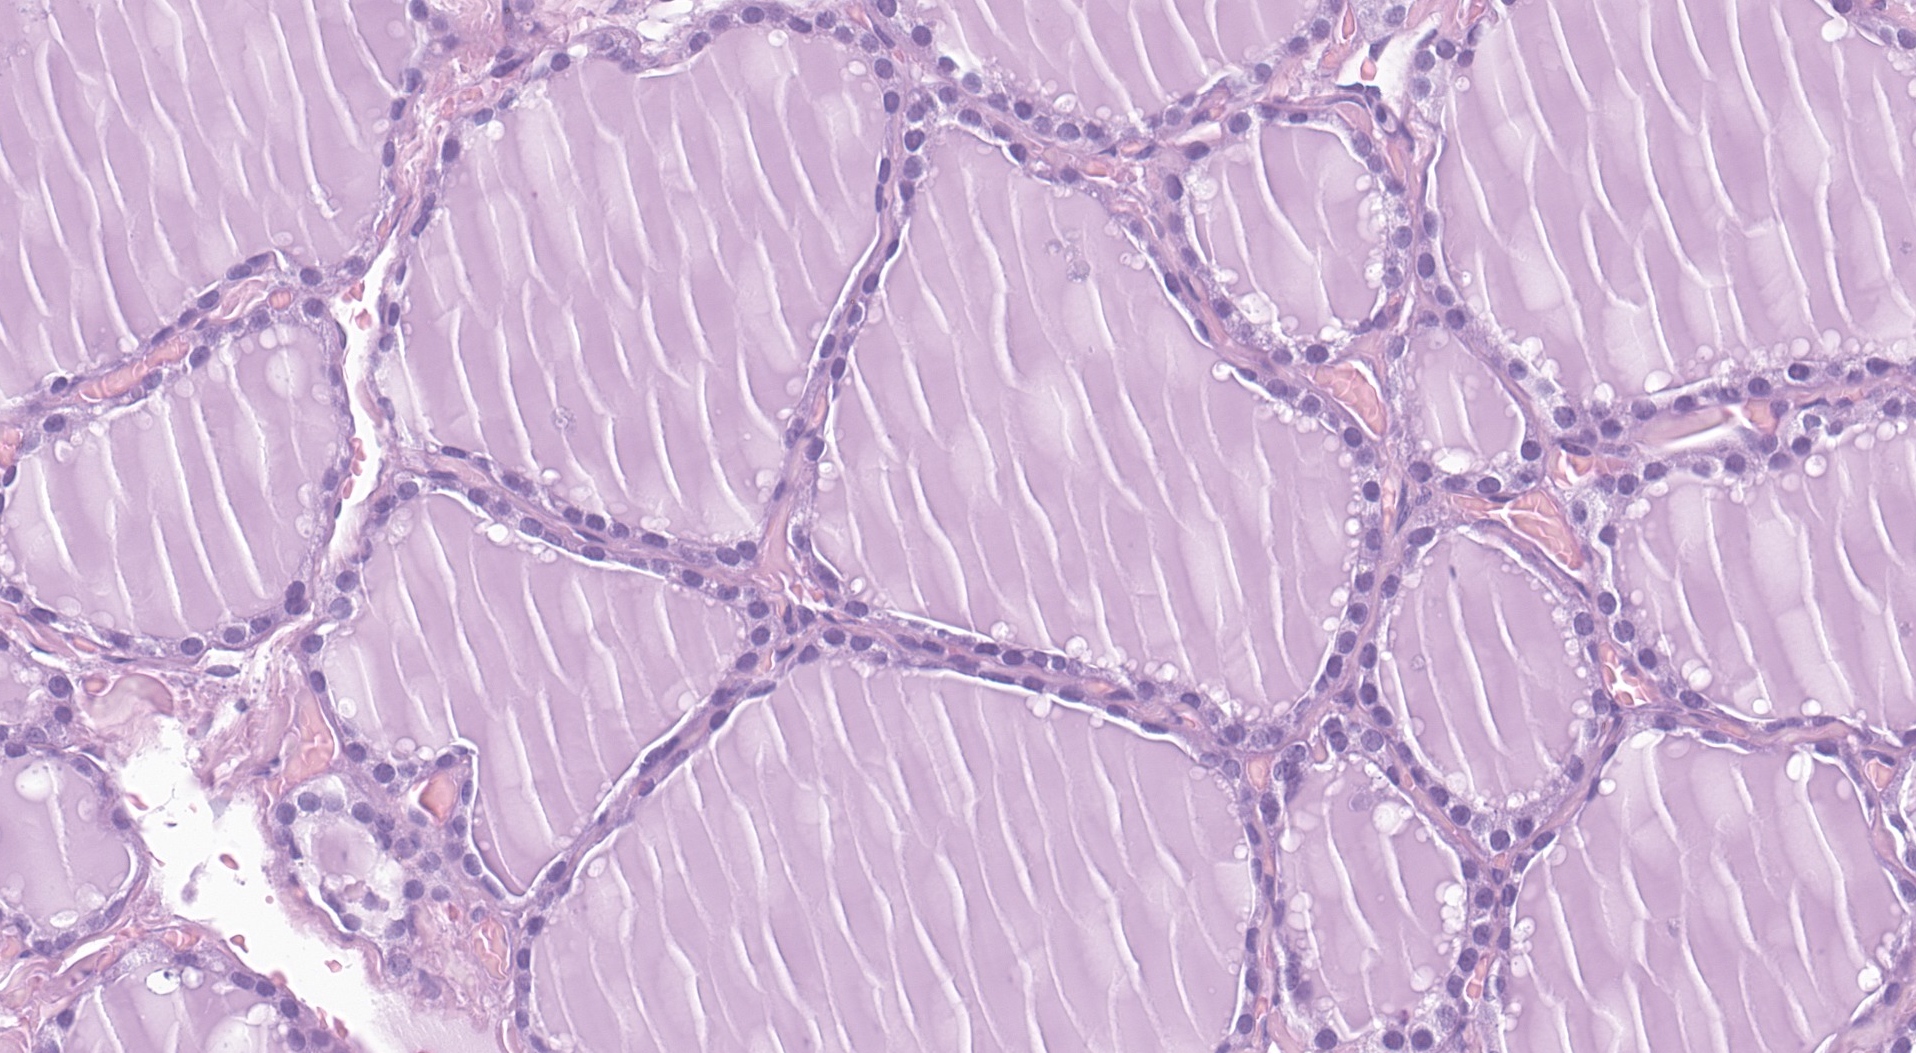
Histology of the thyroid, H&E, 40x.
Impression: thyroid tissue without features of papillary carcinoma.